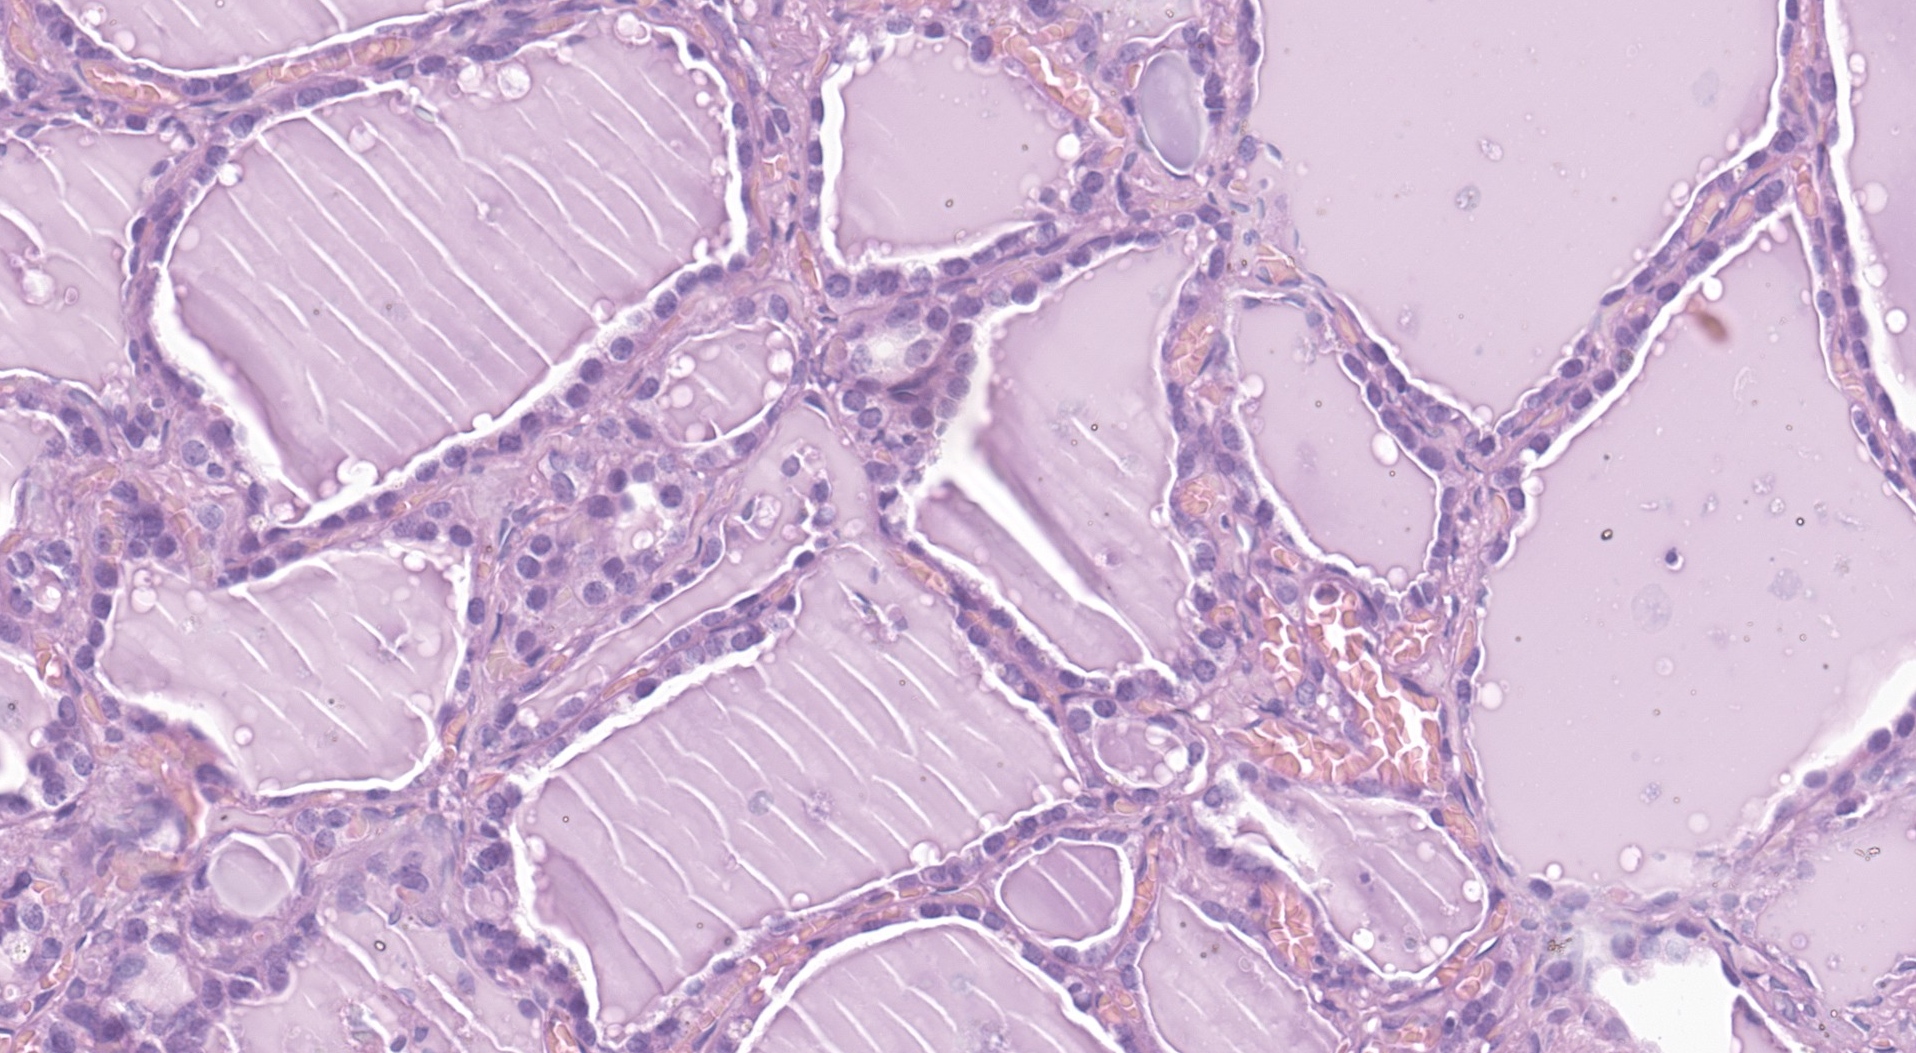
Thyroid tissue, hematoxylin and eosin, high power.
Findings: no sign of papillary carcinoma.